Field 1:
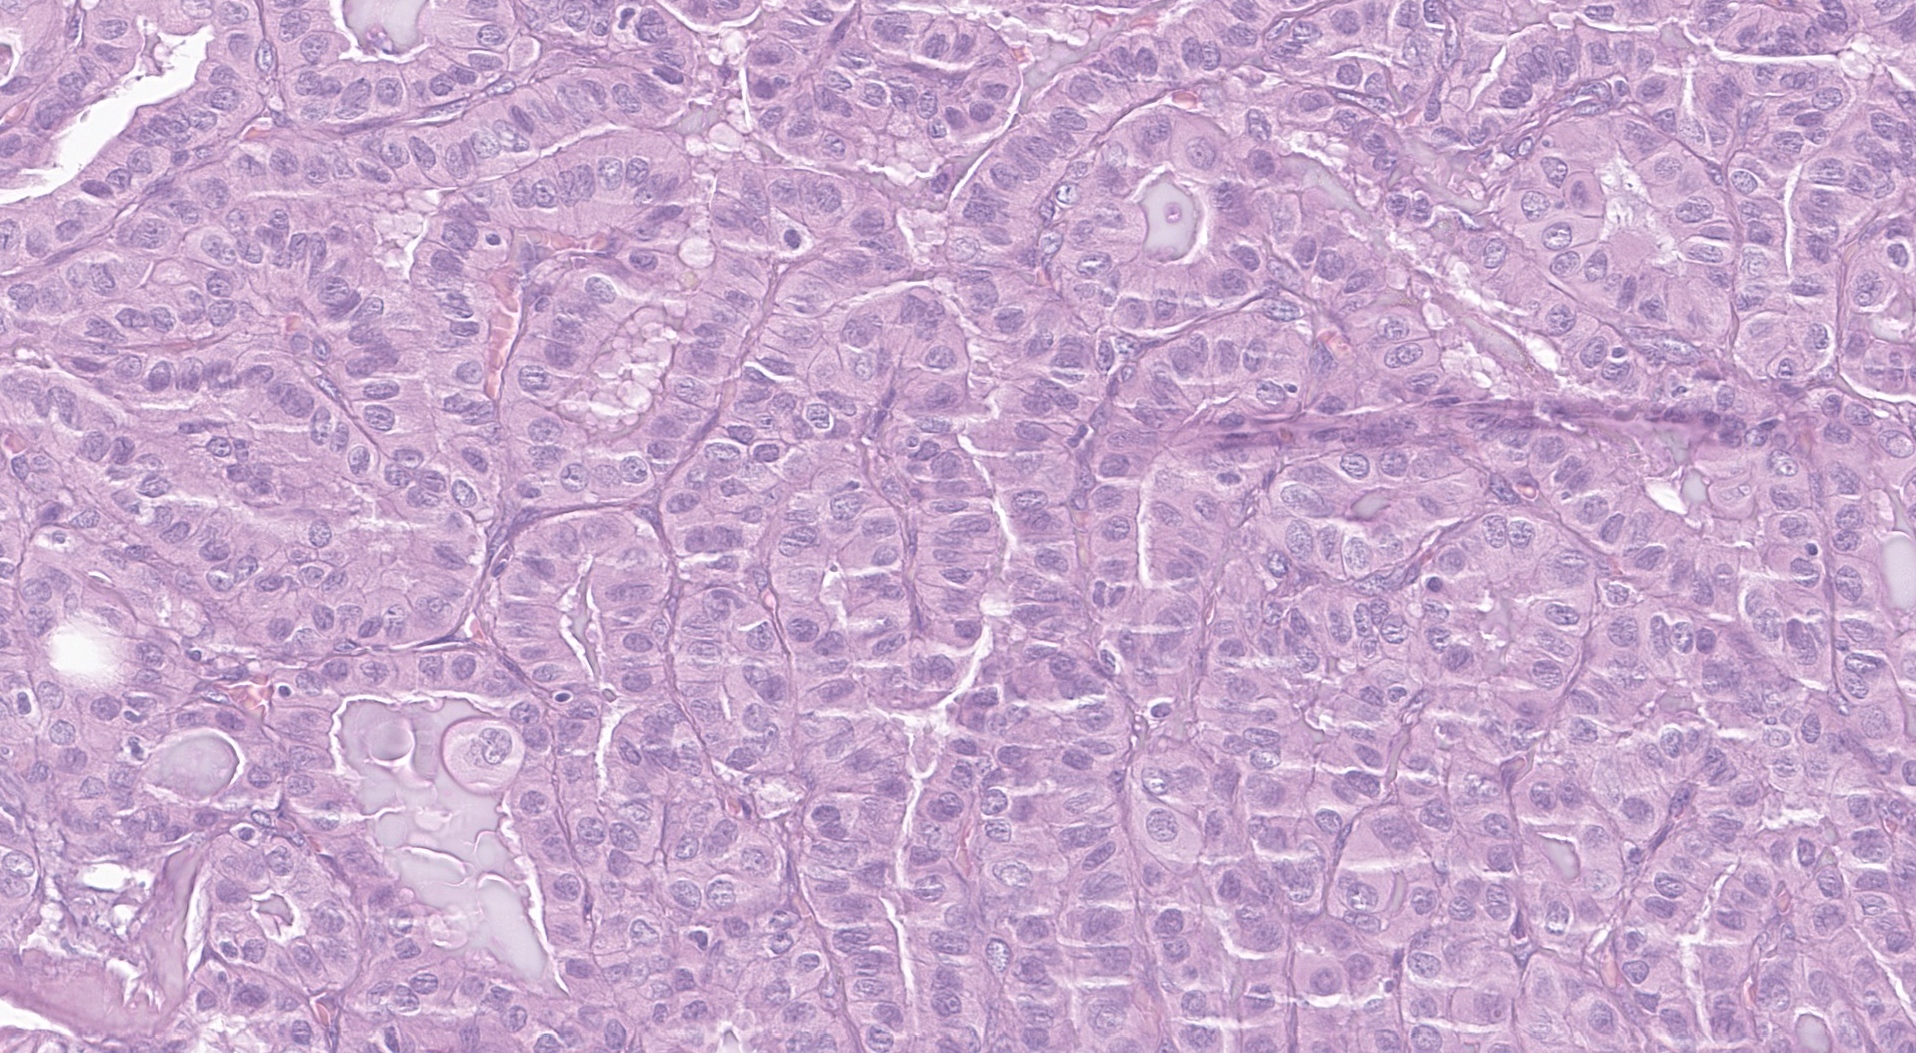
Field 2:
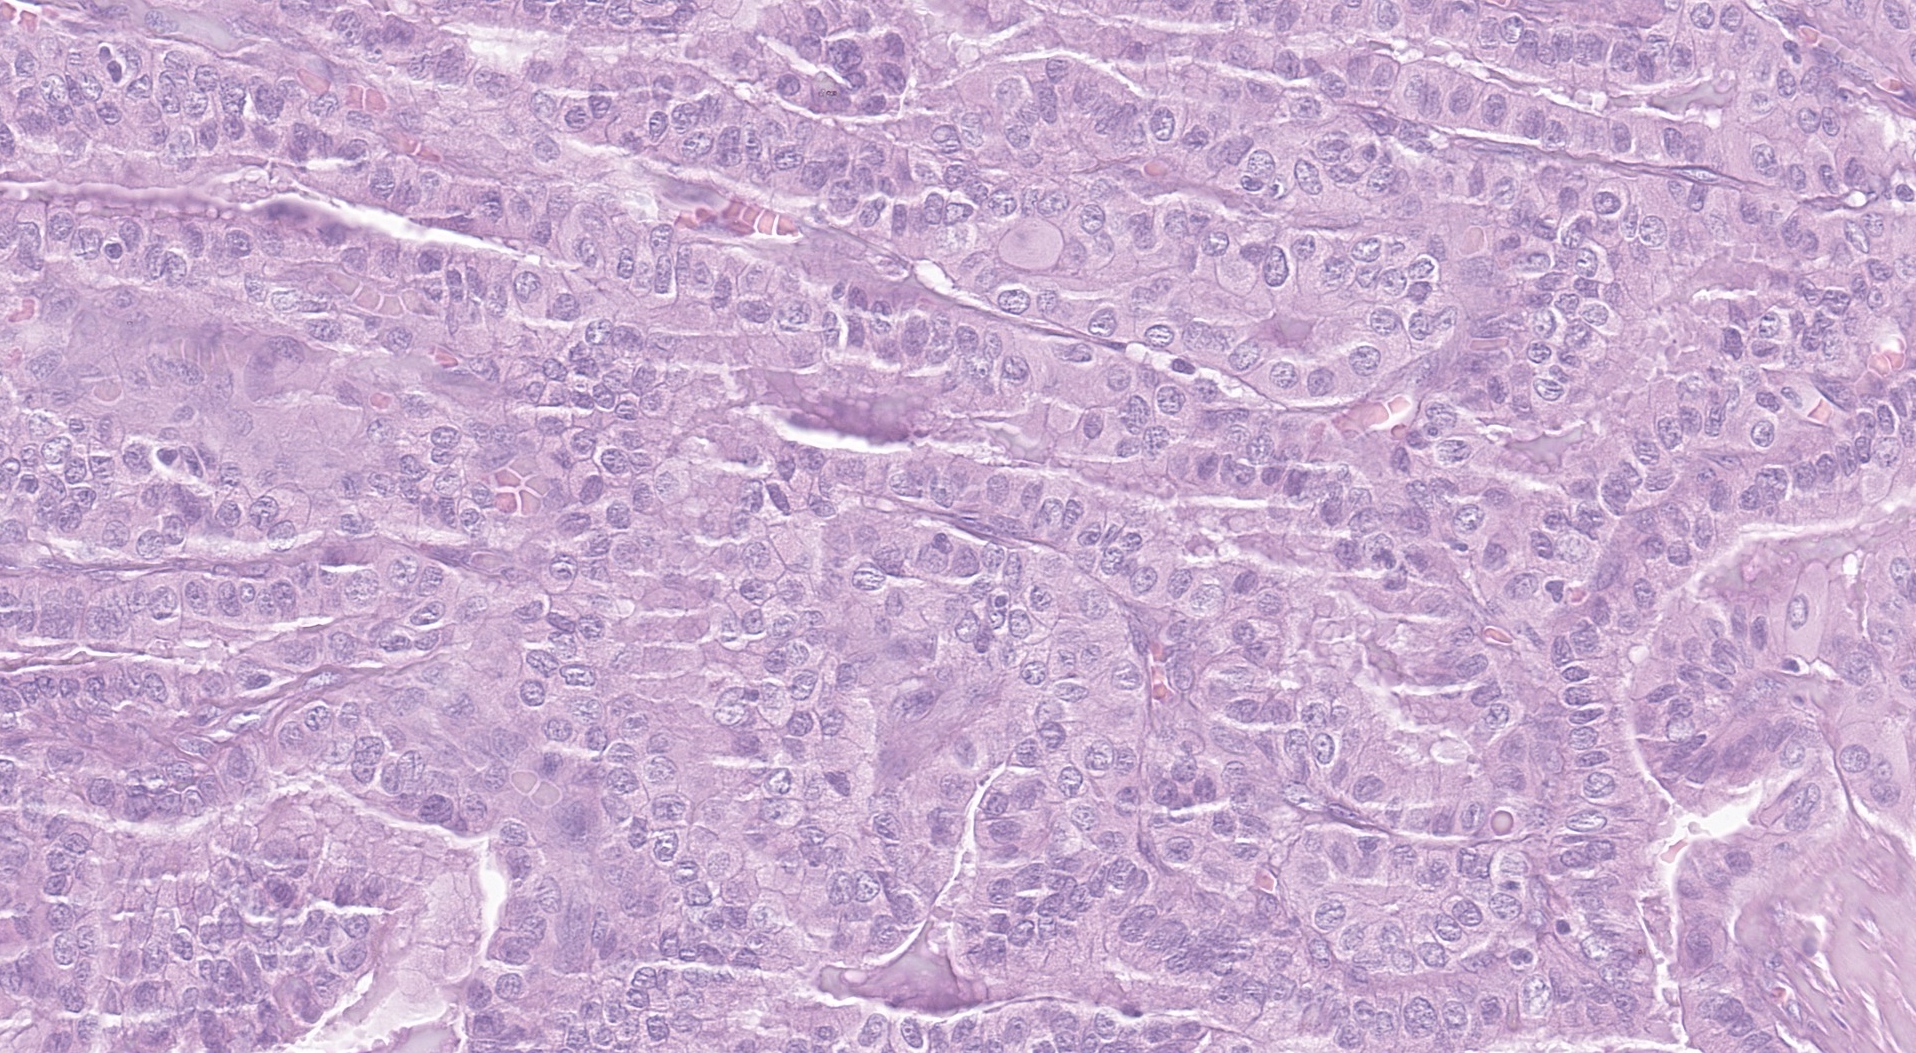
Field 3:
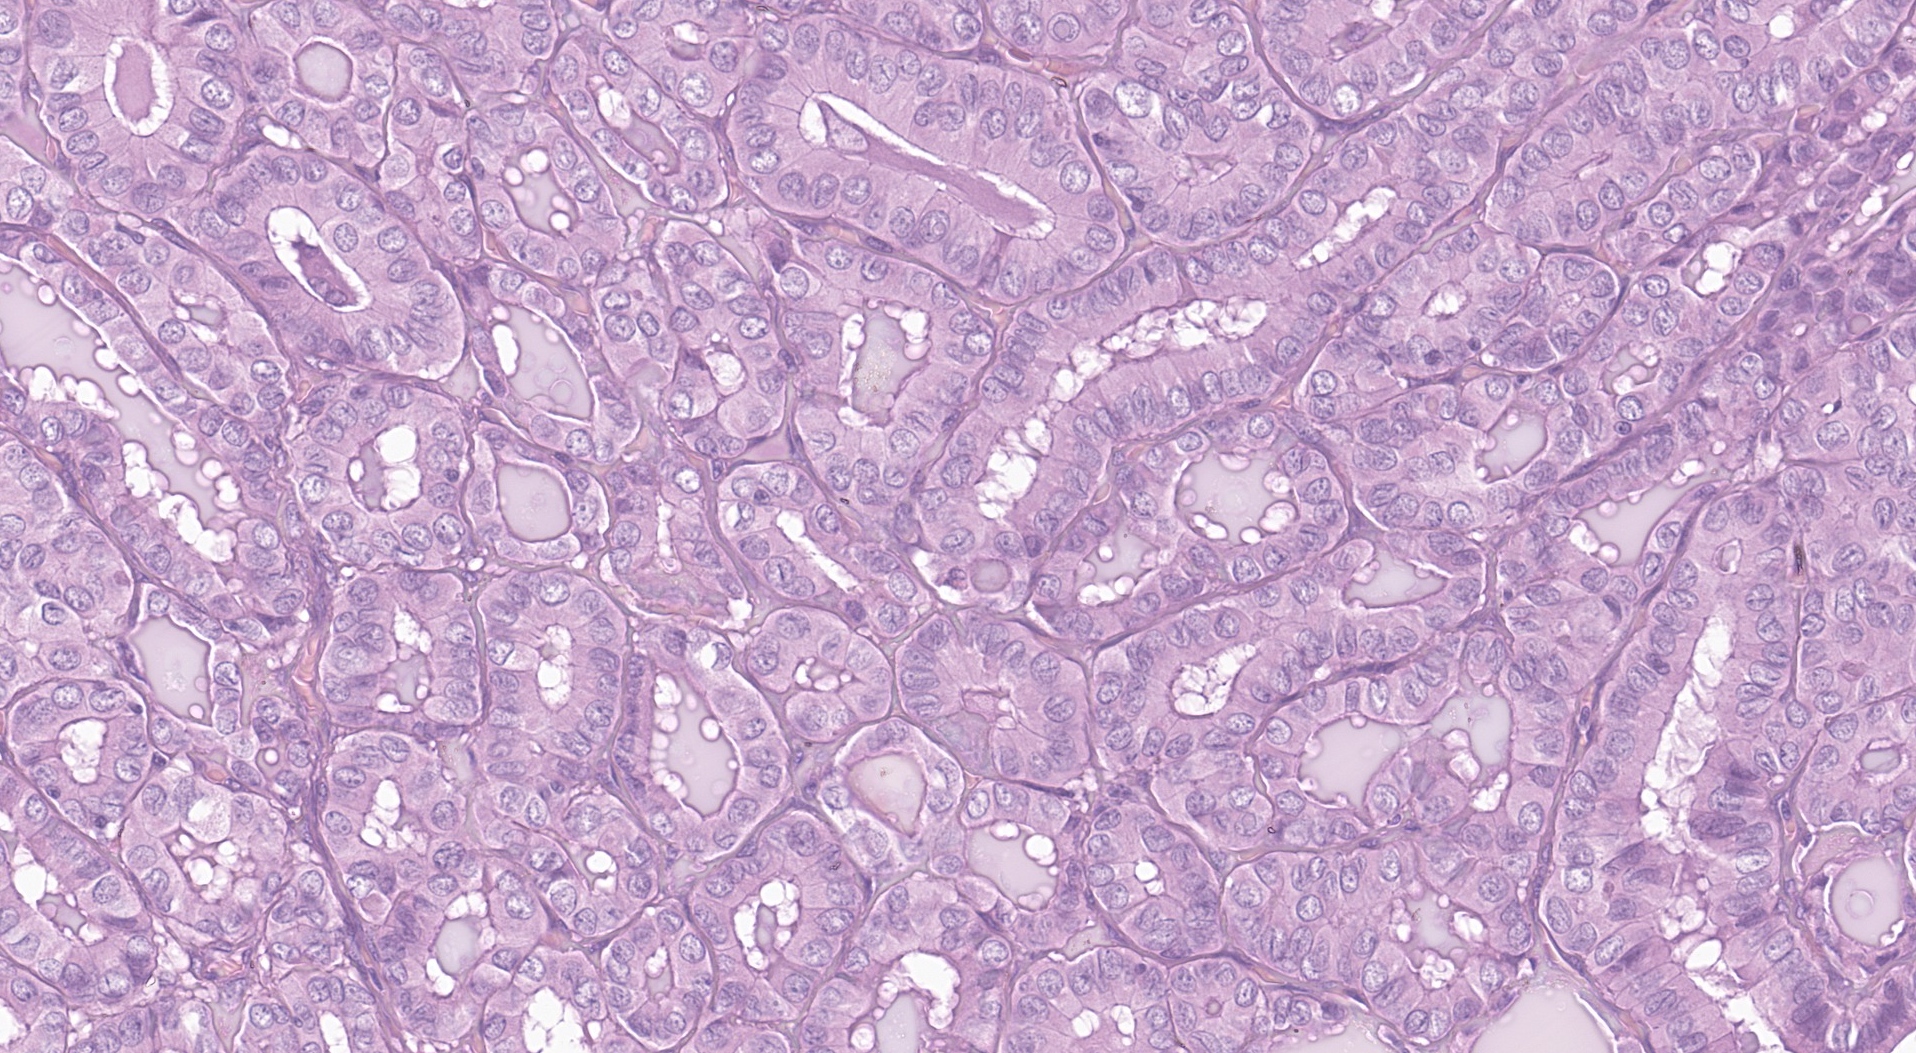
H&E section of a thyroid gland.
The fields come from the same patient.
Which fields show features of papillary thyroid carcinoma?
Fields 1, 2 and 3.